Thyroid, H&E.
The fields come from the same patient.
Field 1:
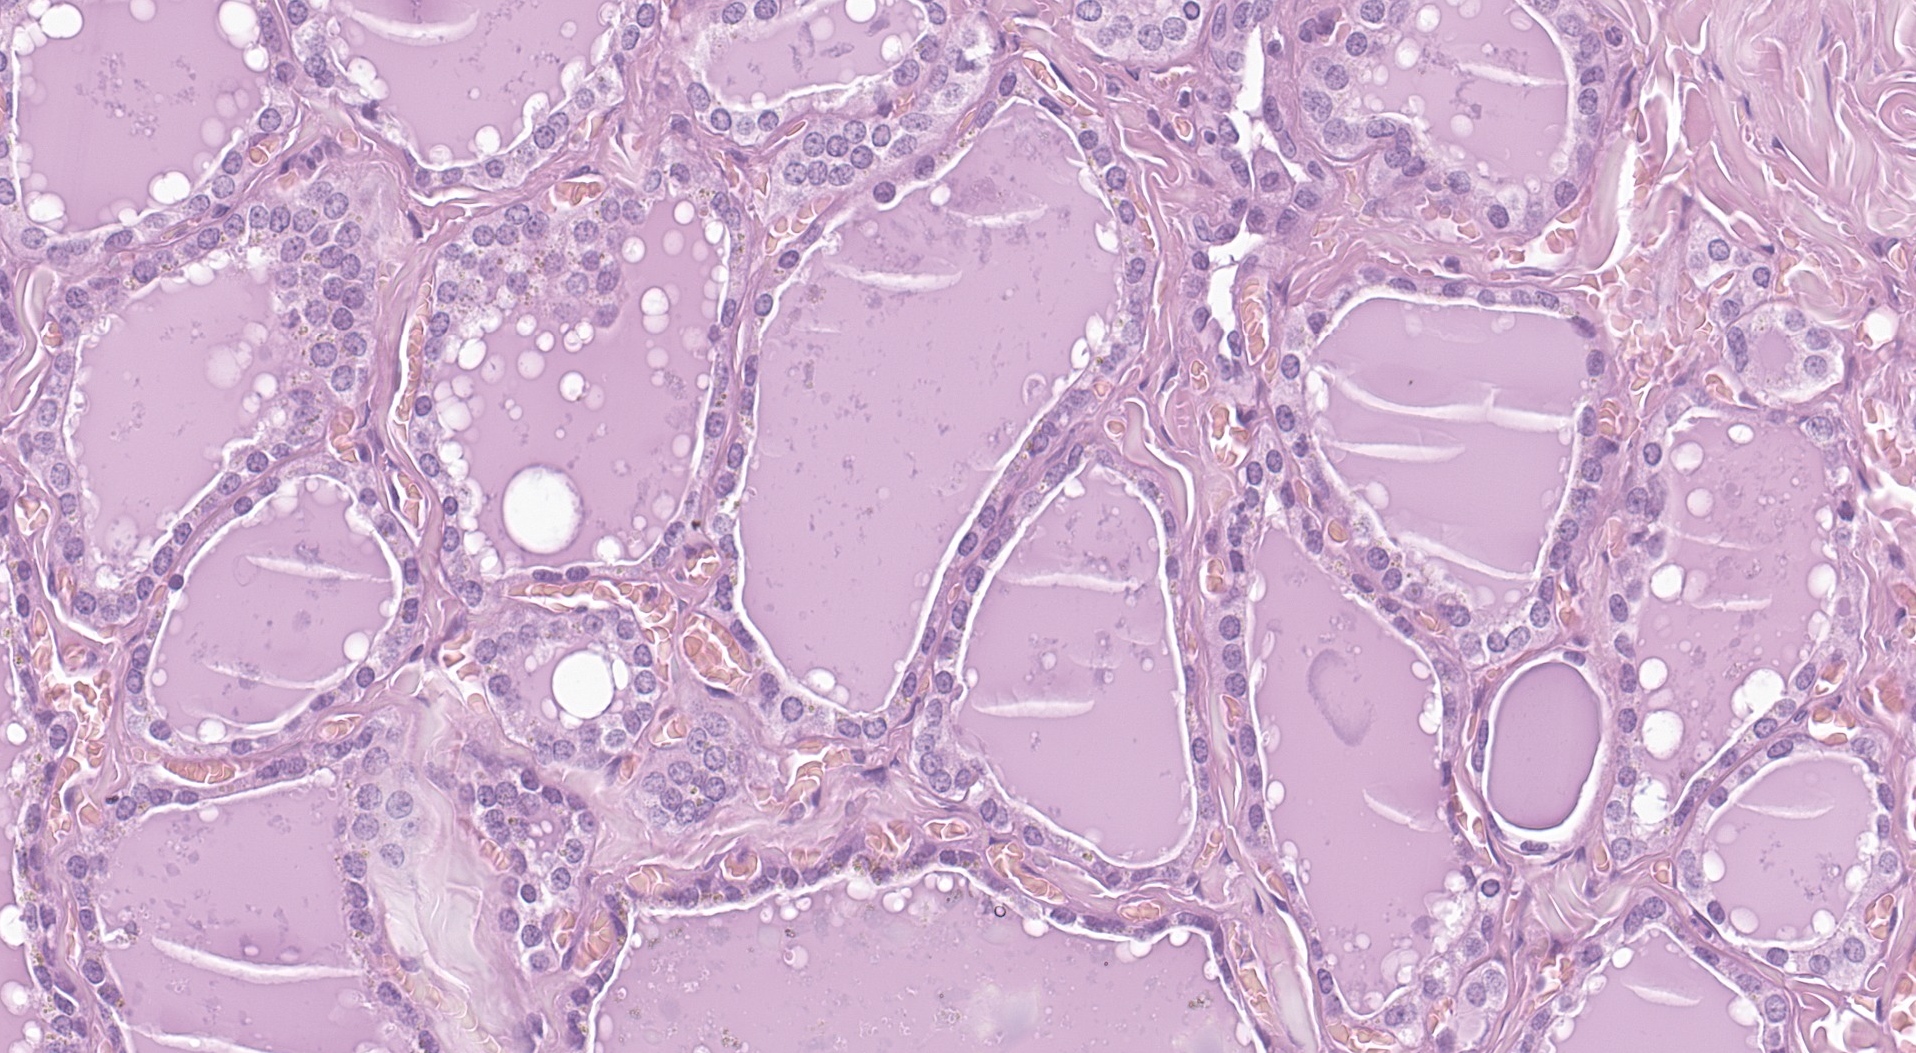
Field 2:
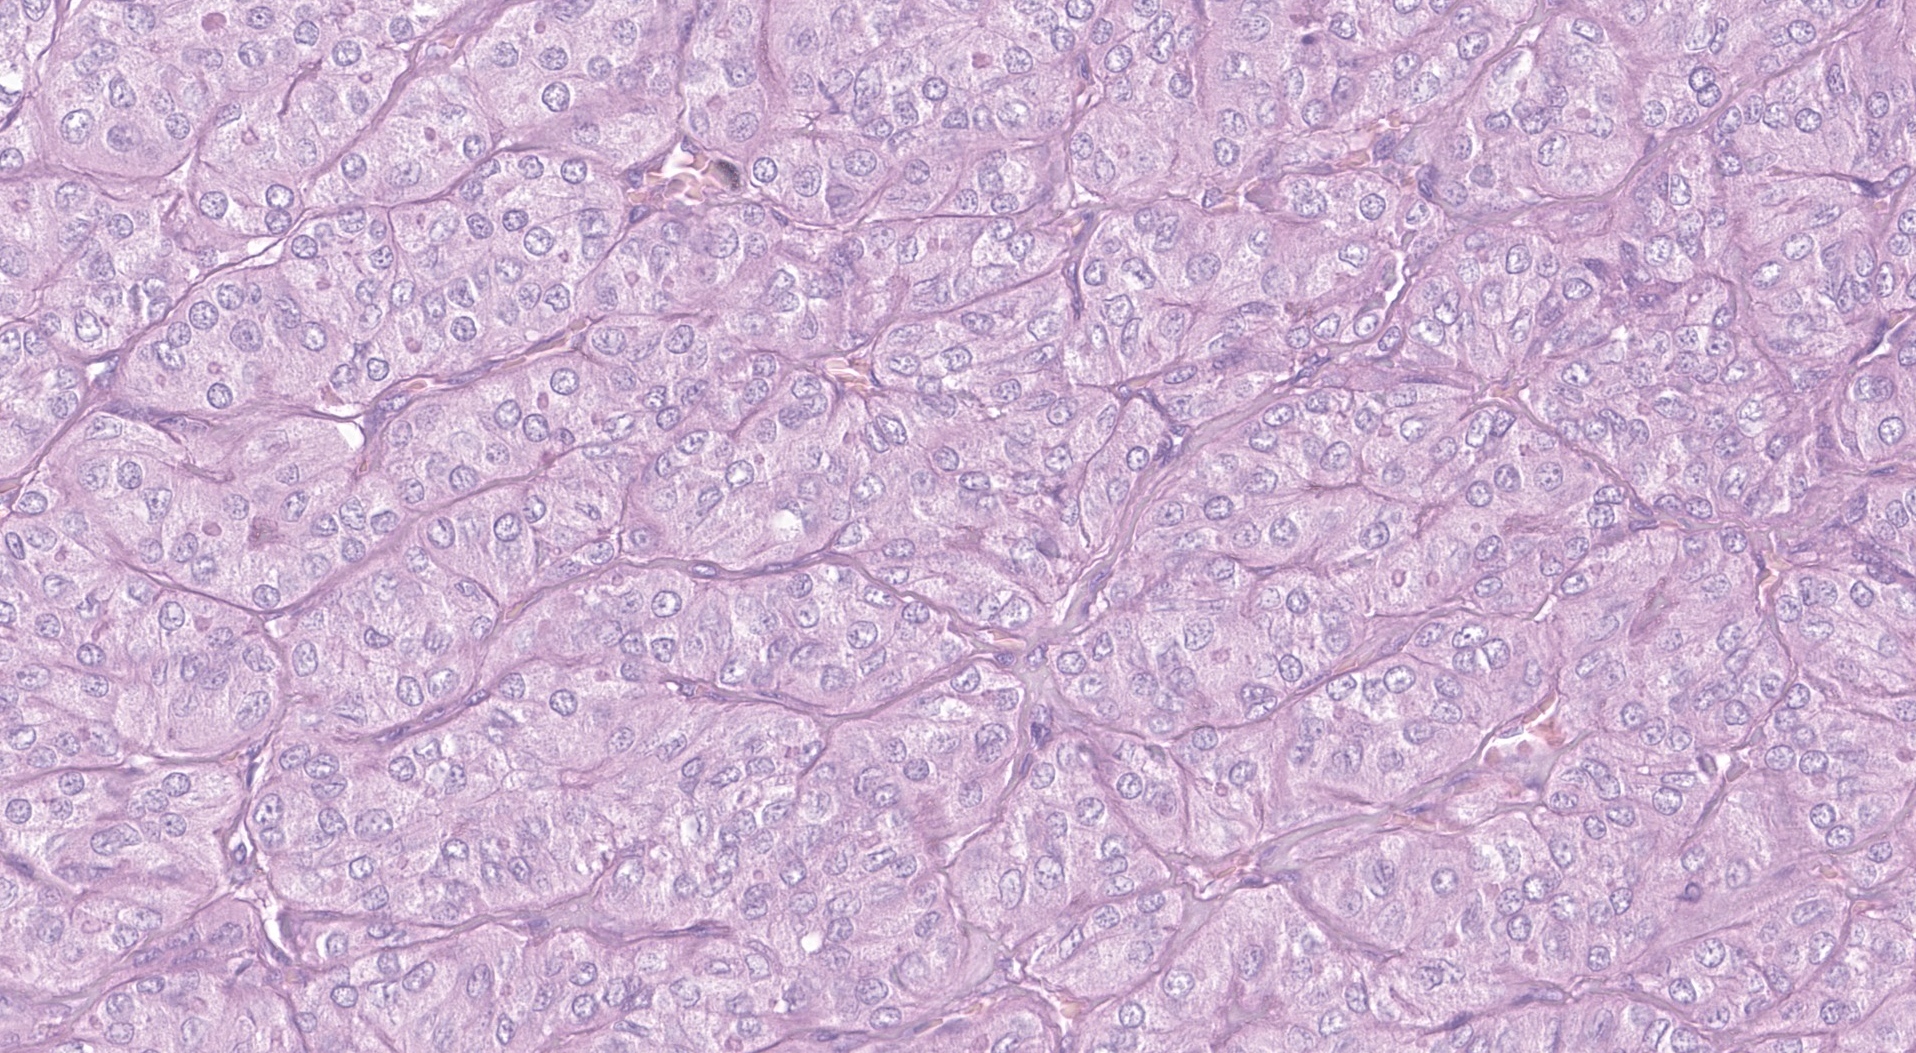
Field 1: no features of papillary thyroid carcinoma.
Field 2: features of papillary thyroid carcinoma.